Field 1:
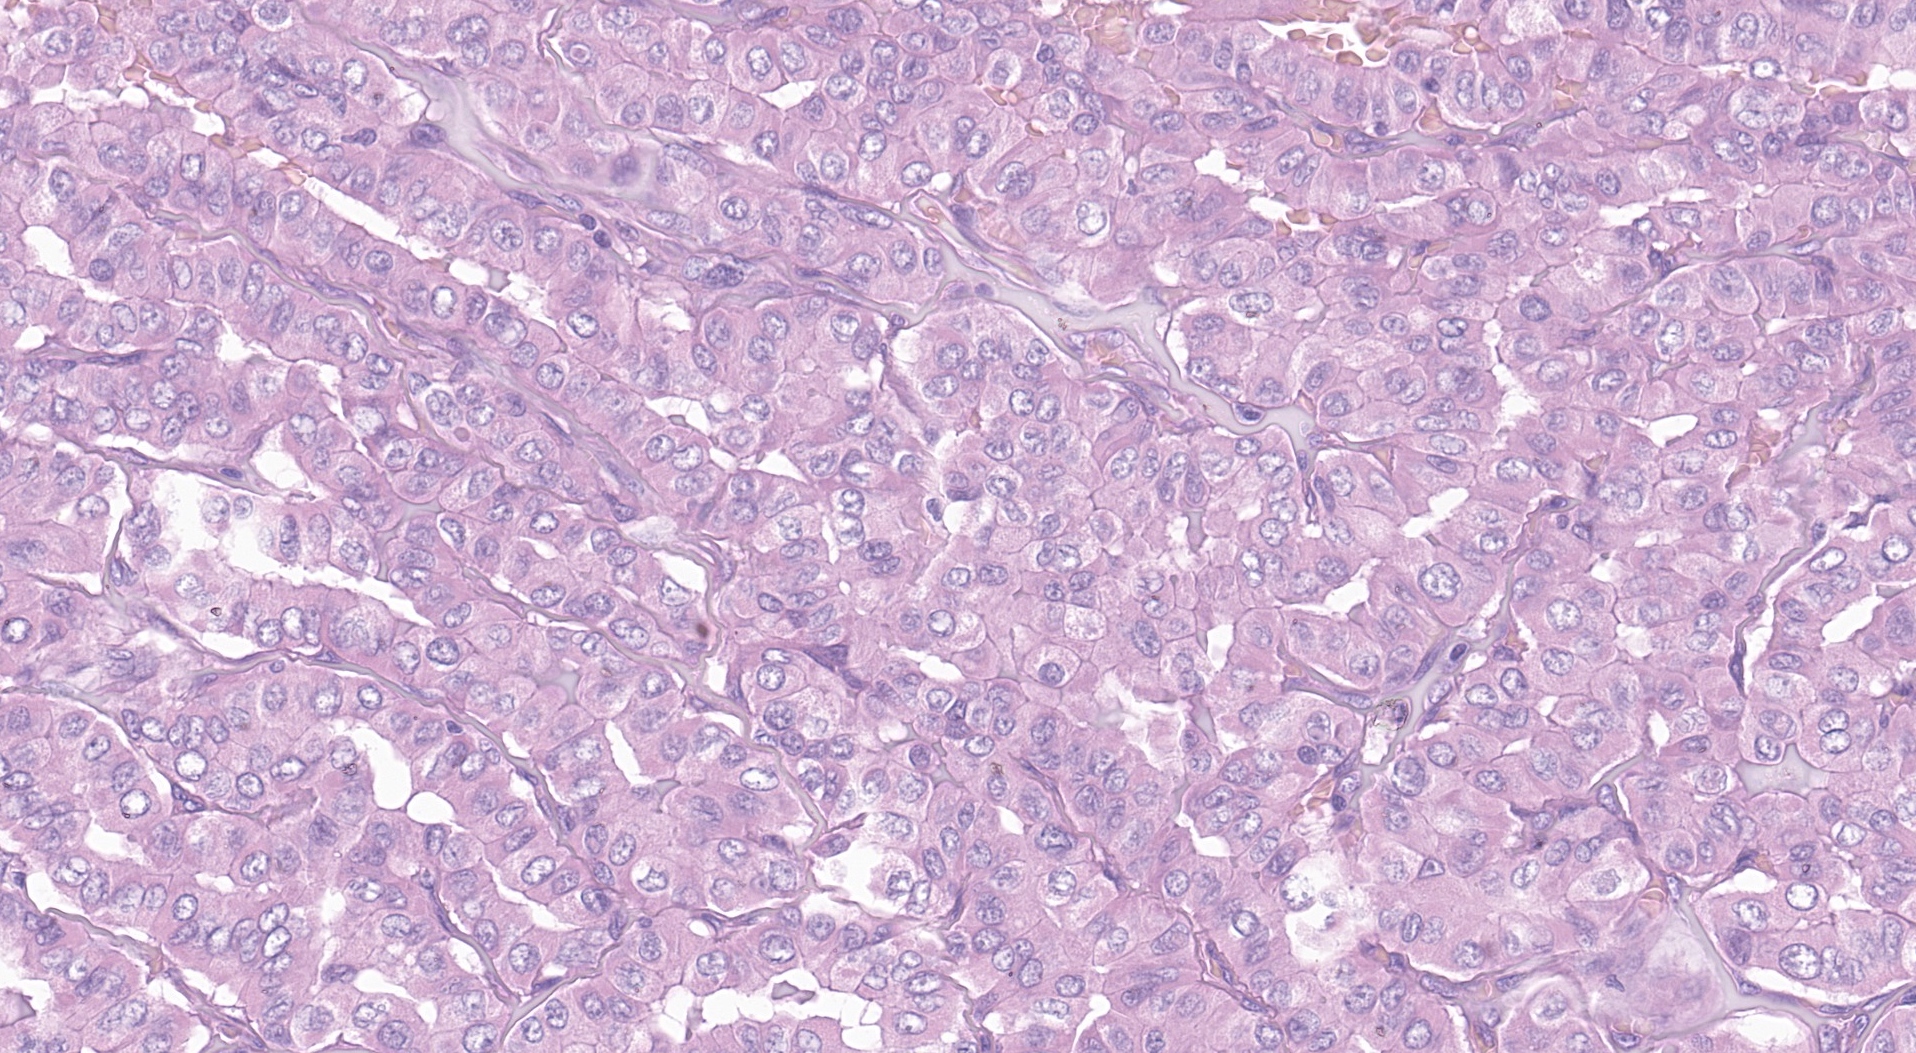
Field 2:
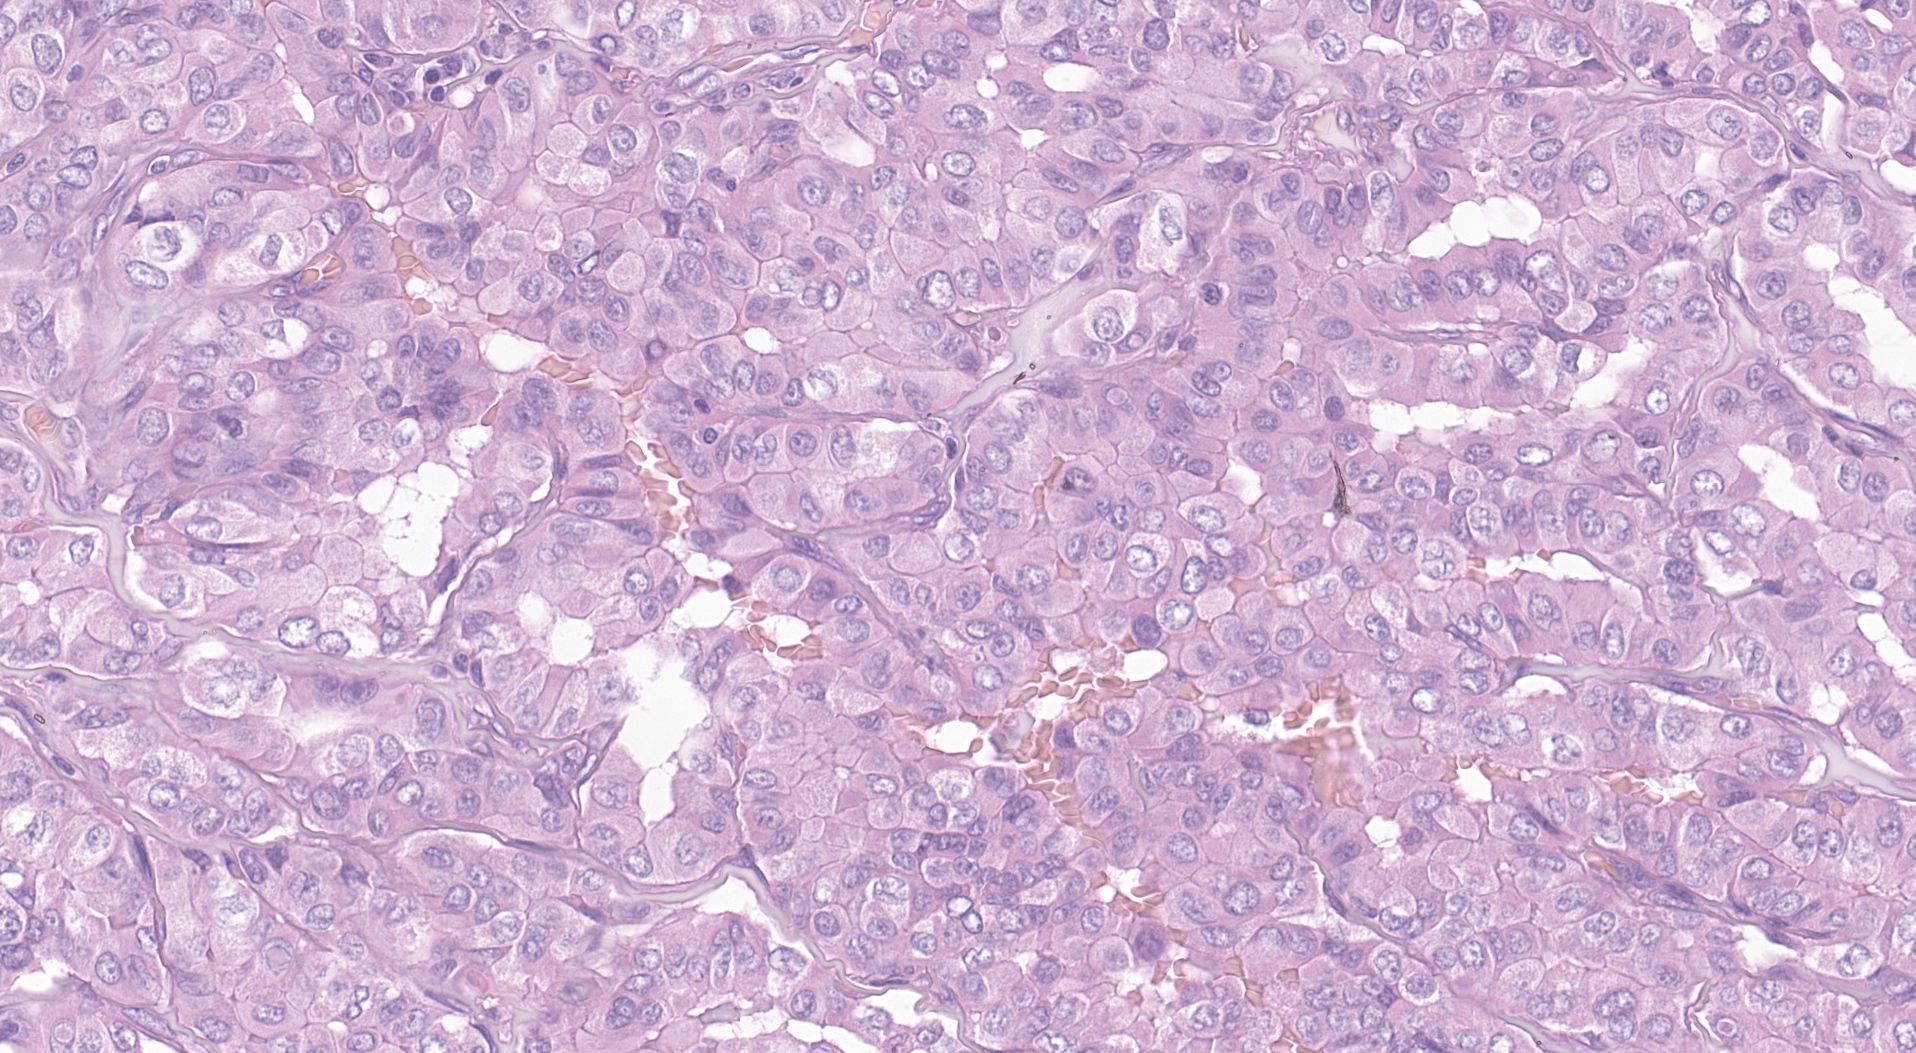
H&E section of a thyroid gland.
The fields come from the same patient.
Microscopy: features of papillary thyroid carcinoma (PTC).